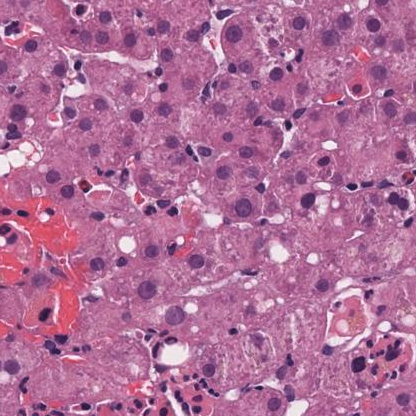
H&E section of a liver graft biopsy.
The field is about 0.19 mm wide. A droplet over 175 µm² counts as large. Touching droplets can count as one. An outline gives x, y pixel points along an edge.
Fat droplets take up about 2.2% of the tissue in this field, only small droplets, about 45 in all.